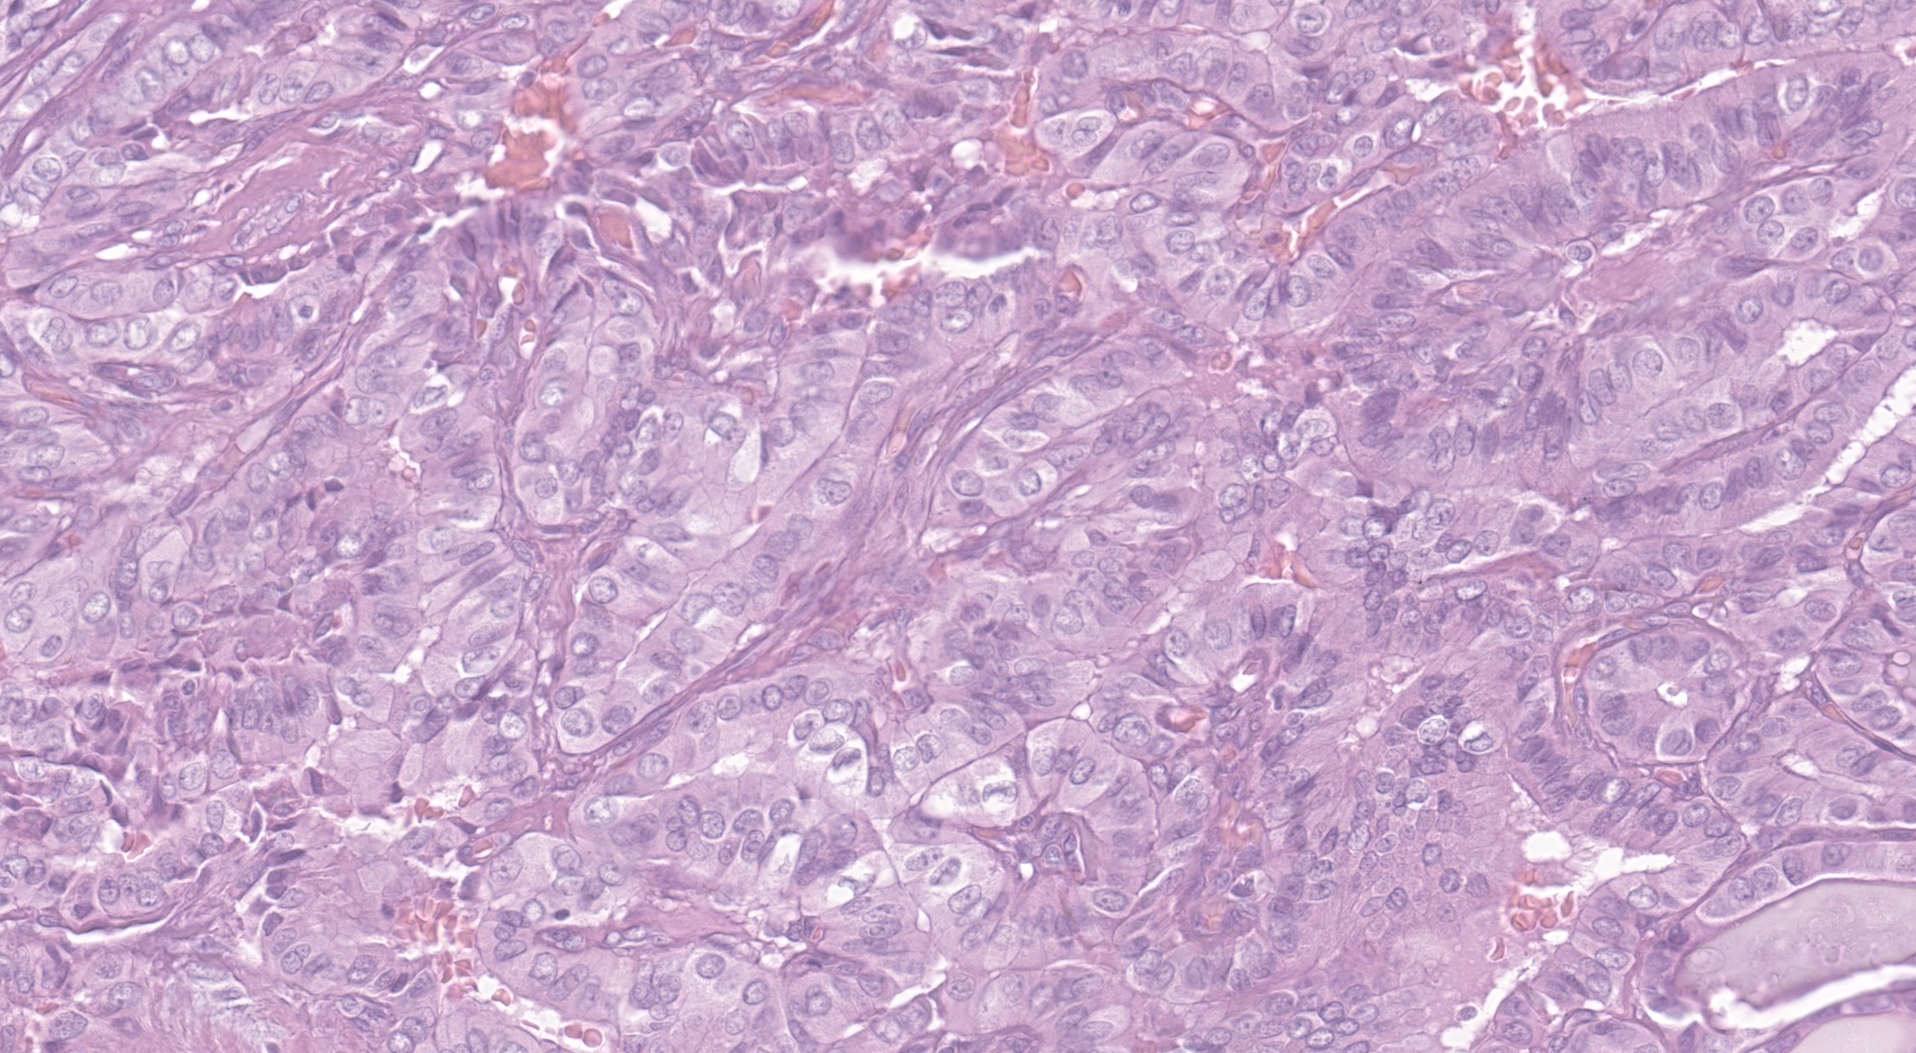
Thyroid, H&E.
The findings are consistent with papillary carcinoma of the thyroid.